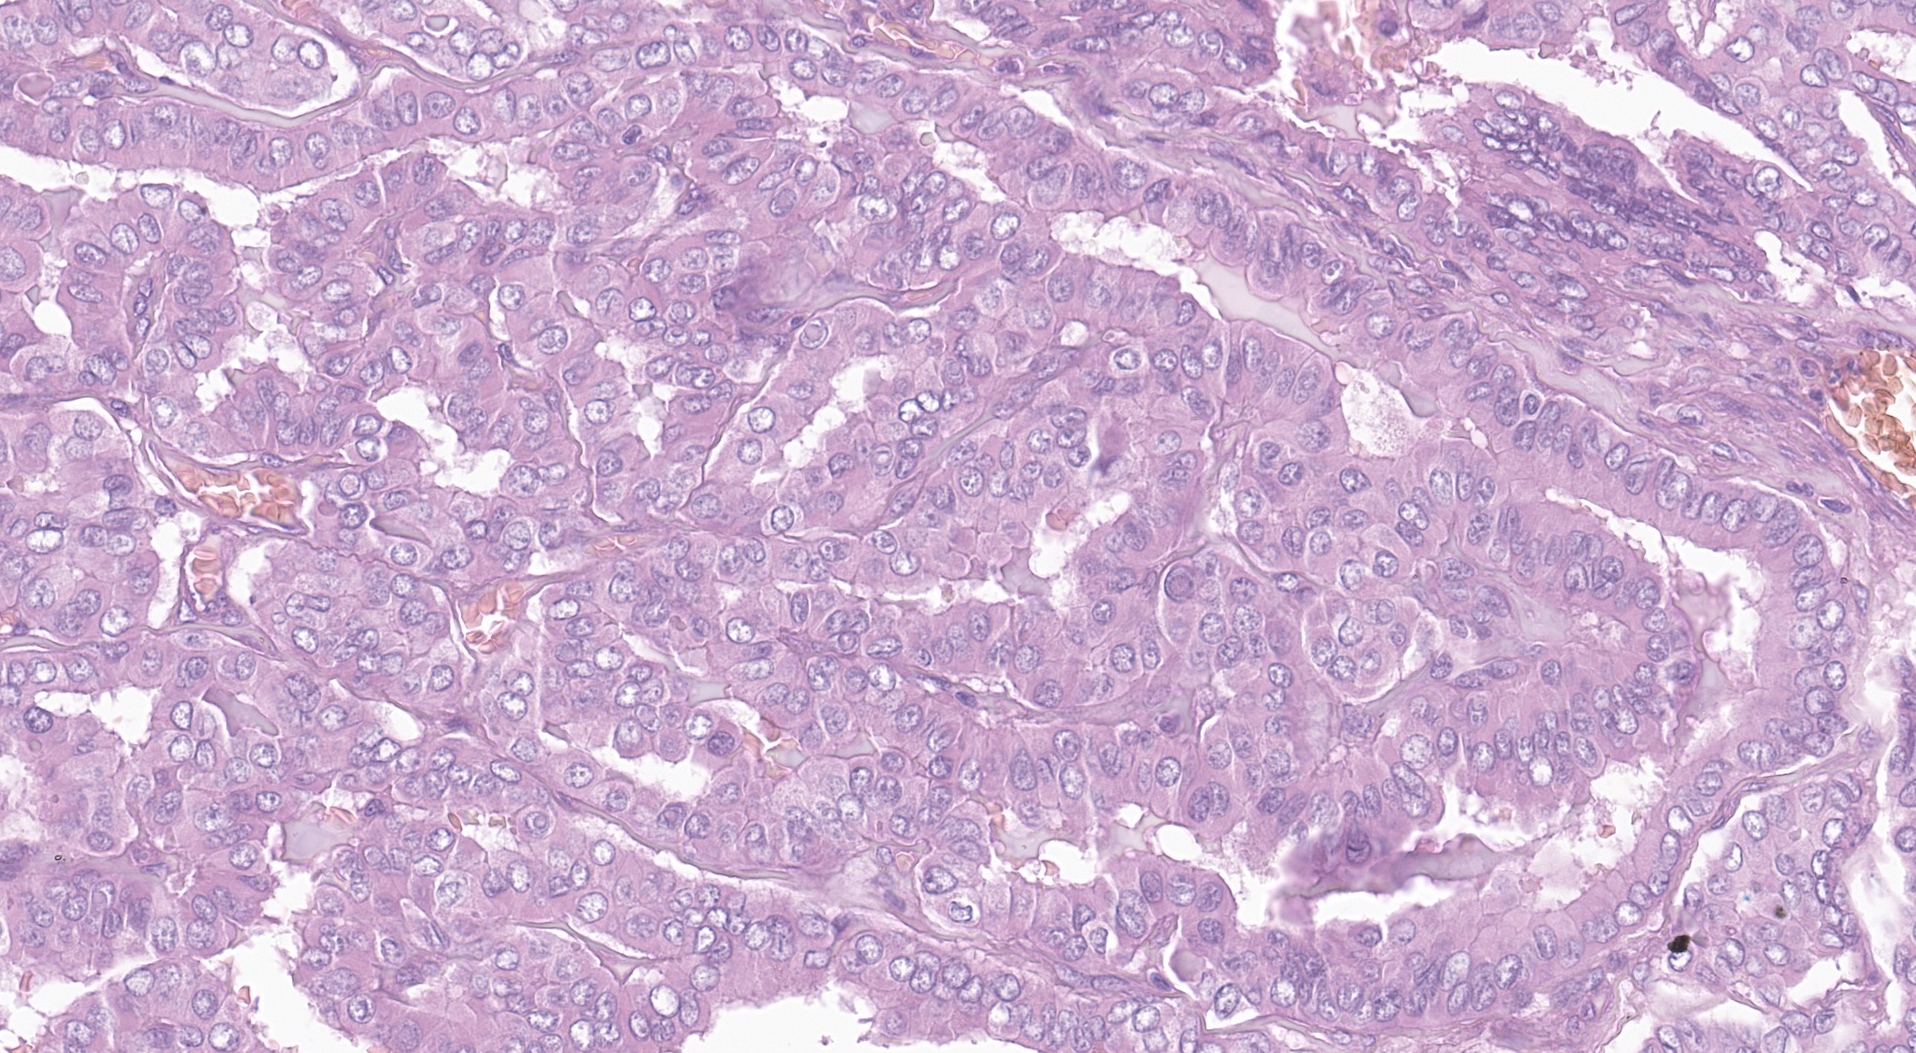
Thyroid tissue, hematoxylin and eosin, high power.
Impression: features of papillary thyroid carcinoma.